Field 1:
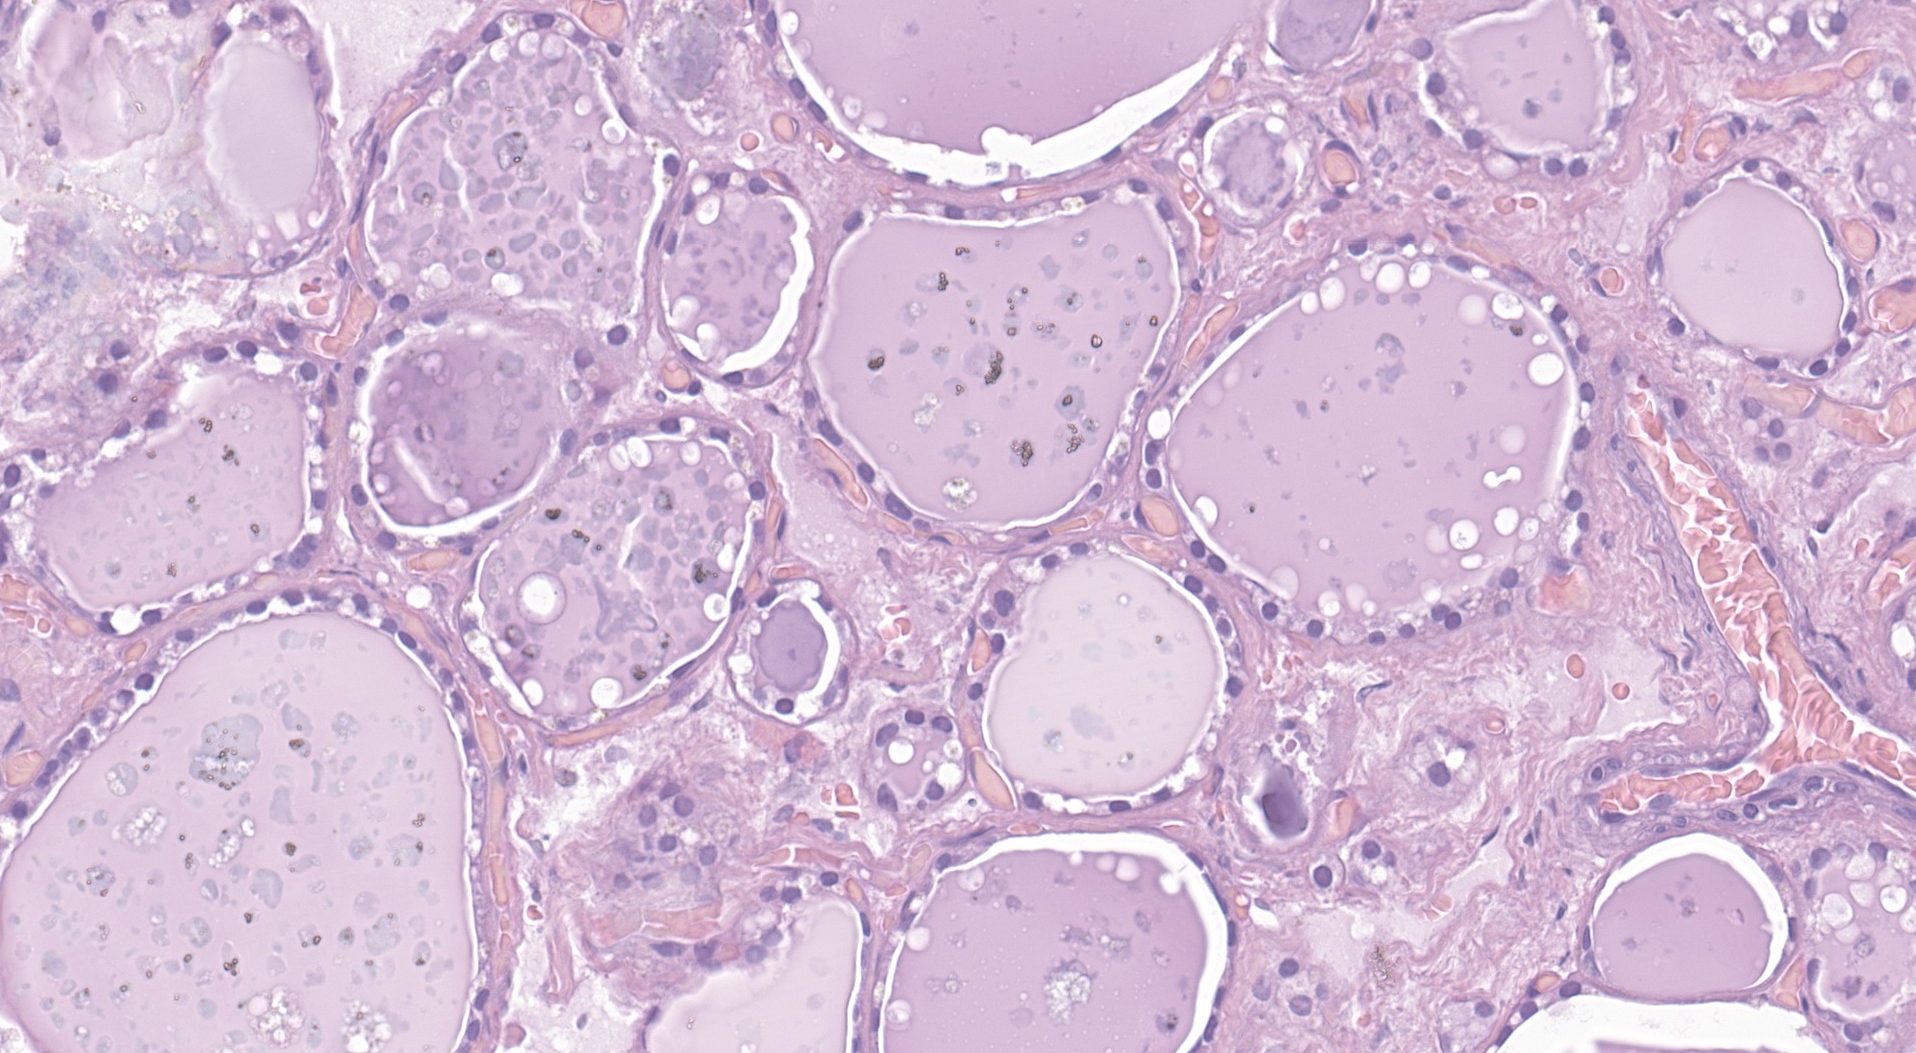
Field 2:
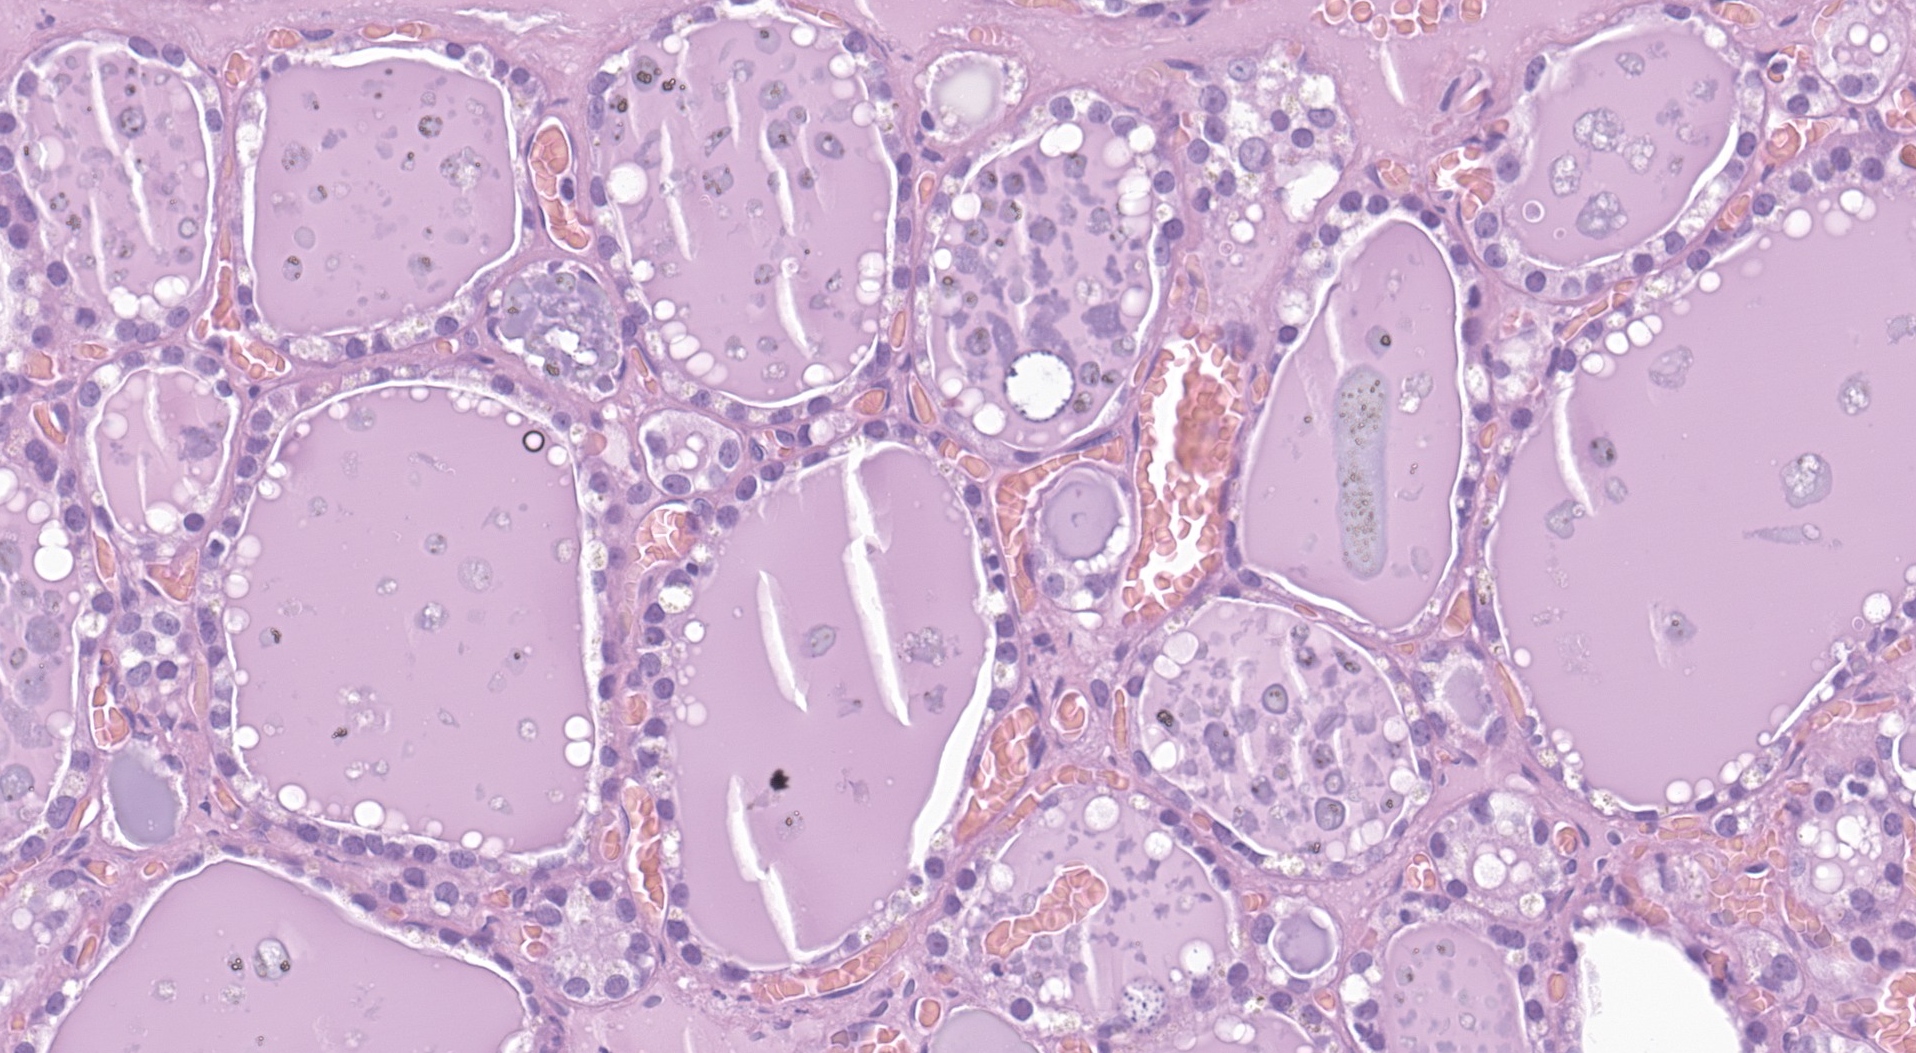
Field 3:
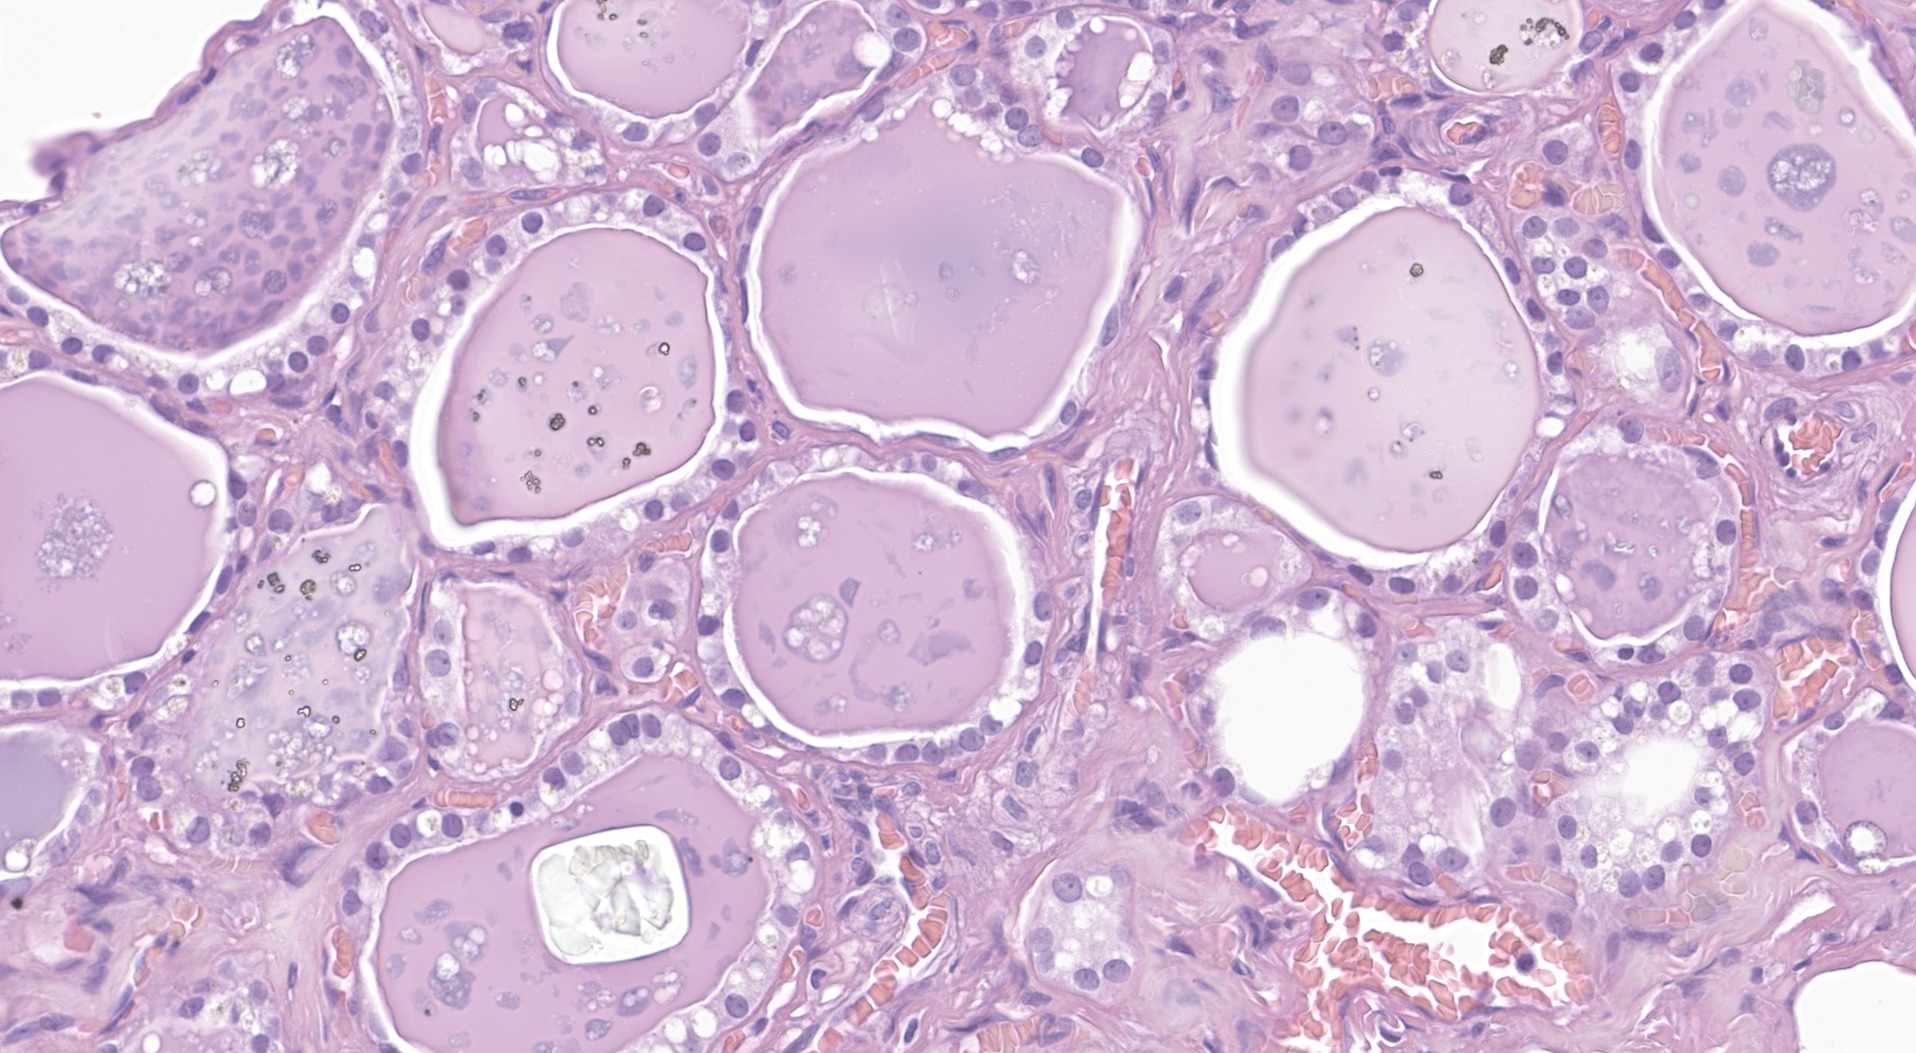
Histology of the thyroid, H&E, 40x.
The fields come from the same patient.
Findings: no sign of papillary carcinoma.